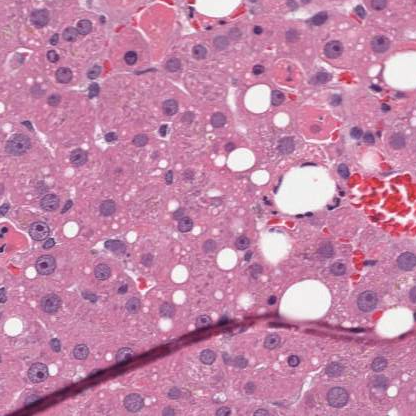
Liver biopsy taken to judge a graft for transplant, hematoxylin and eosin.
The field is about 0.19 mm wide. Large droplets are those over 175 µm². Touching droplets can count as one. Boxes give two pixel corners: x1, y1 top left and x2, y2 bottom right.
Fat droplets take up about 7% of the tissue in this field, a mix of large and small droplets: 4 large fat droplets (about 4% of the tissue) and about 55 small fat droplets.
The large fat droplets:
x1=273 y1=167 x2=335 y2=215
x1=277 y1=281 x2=329 y2=320
x1=377 y1=308 x2=413 y2=340
x1=384 y1=49 x2=415 y2=91